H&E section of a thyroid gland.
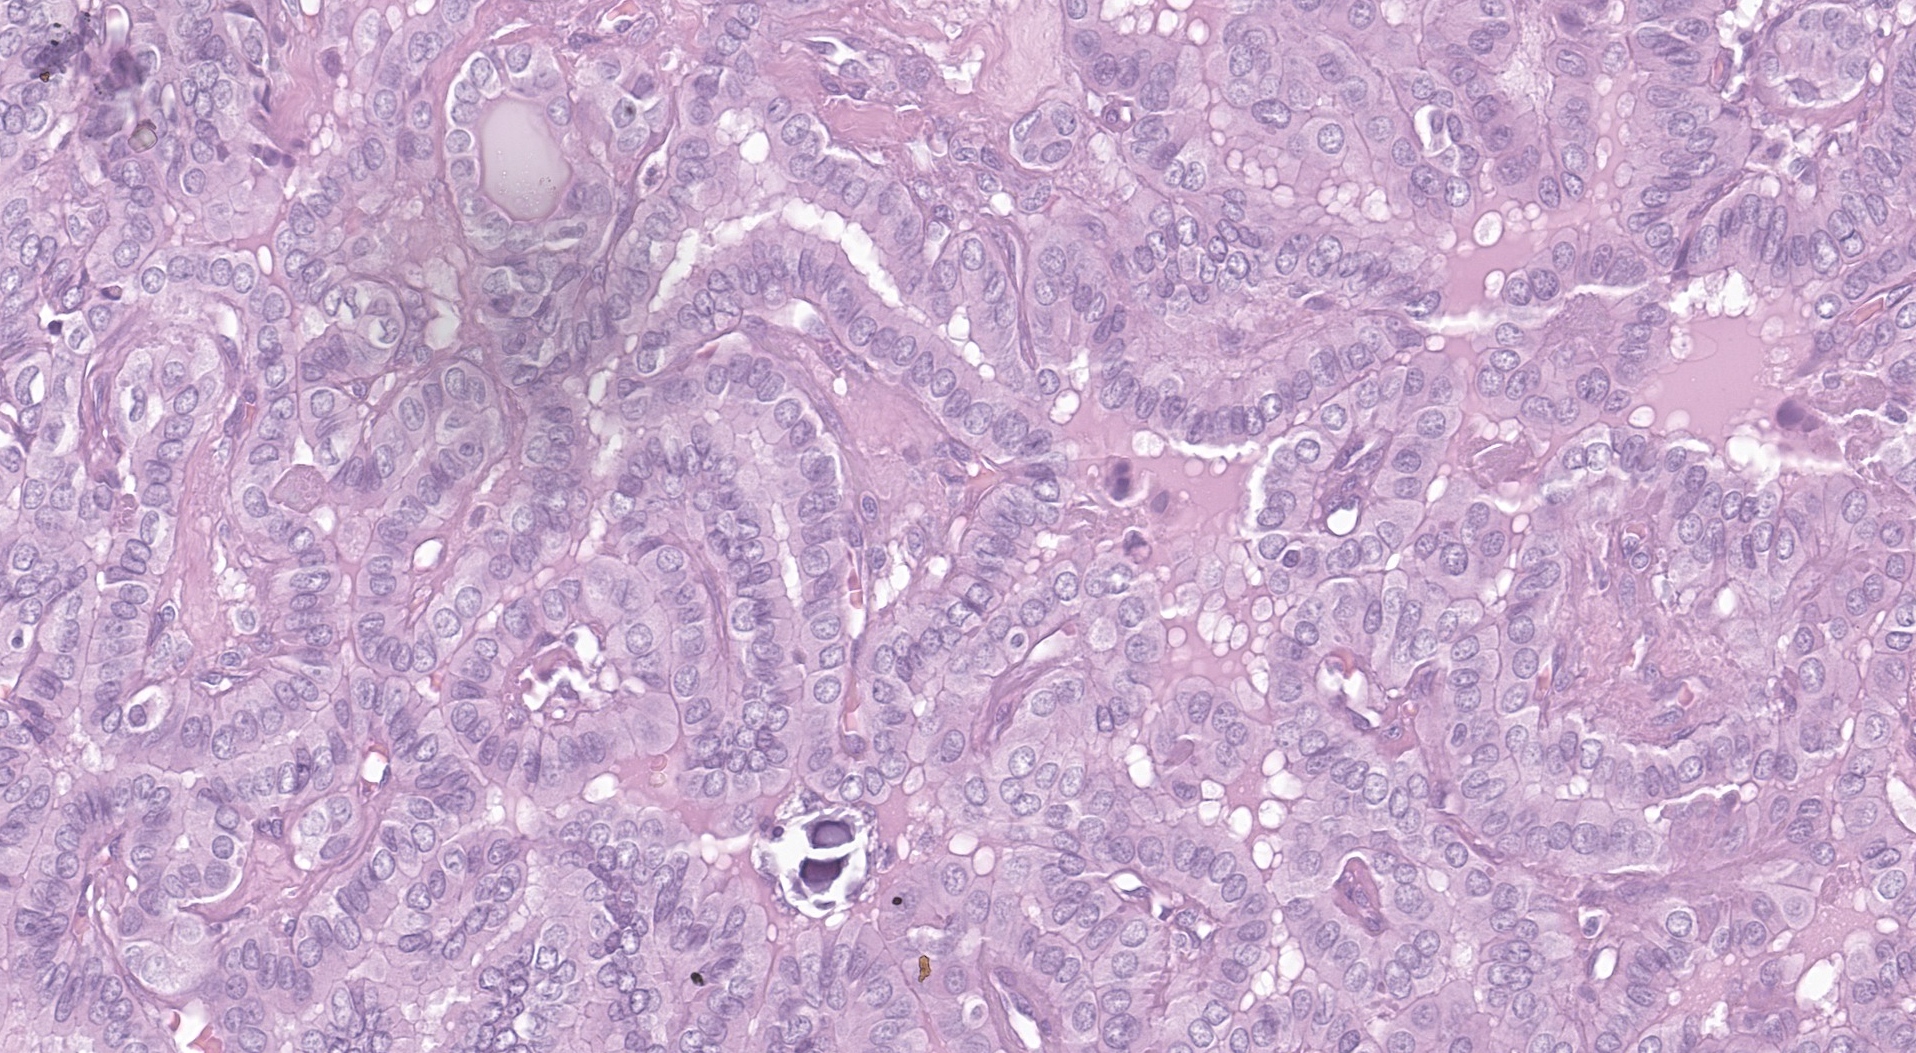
The appearance is that of papillary thyroid carcinoma.